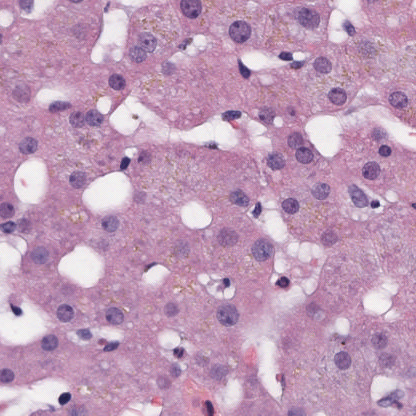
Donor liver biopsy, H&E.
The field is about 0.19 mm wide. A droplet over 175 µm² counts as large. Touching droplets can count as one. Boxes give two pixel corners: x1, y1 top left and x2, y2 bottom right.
Steatosis: about 0.8% of the tissue area
Pattern: only small droplets
Droplets: about 15 small droplets